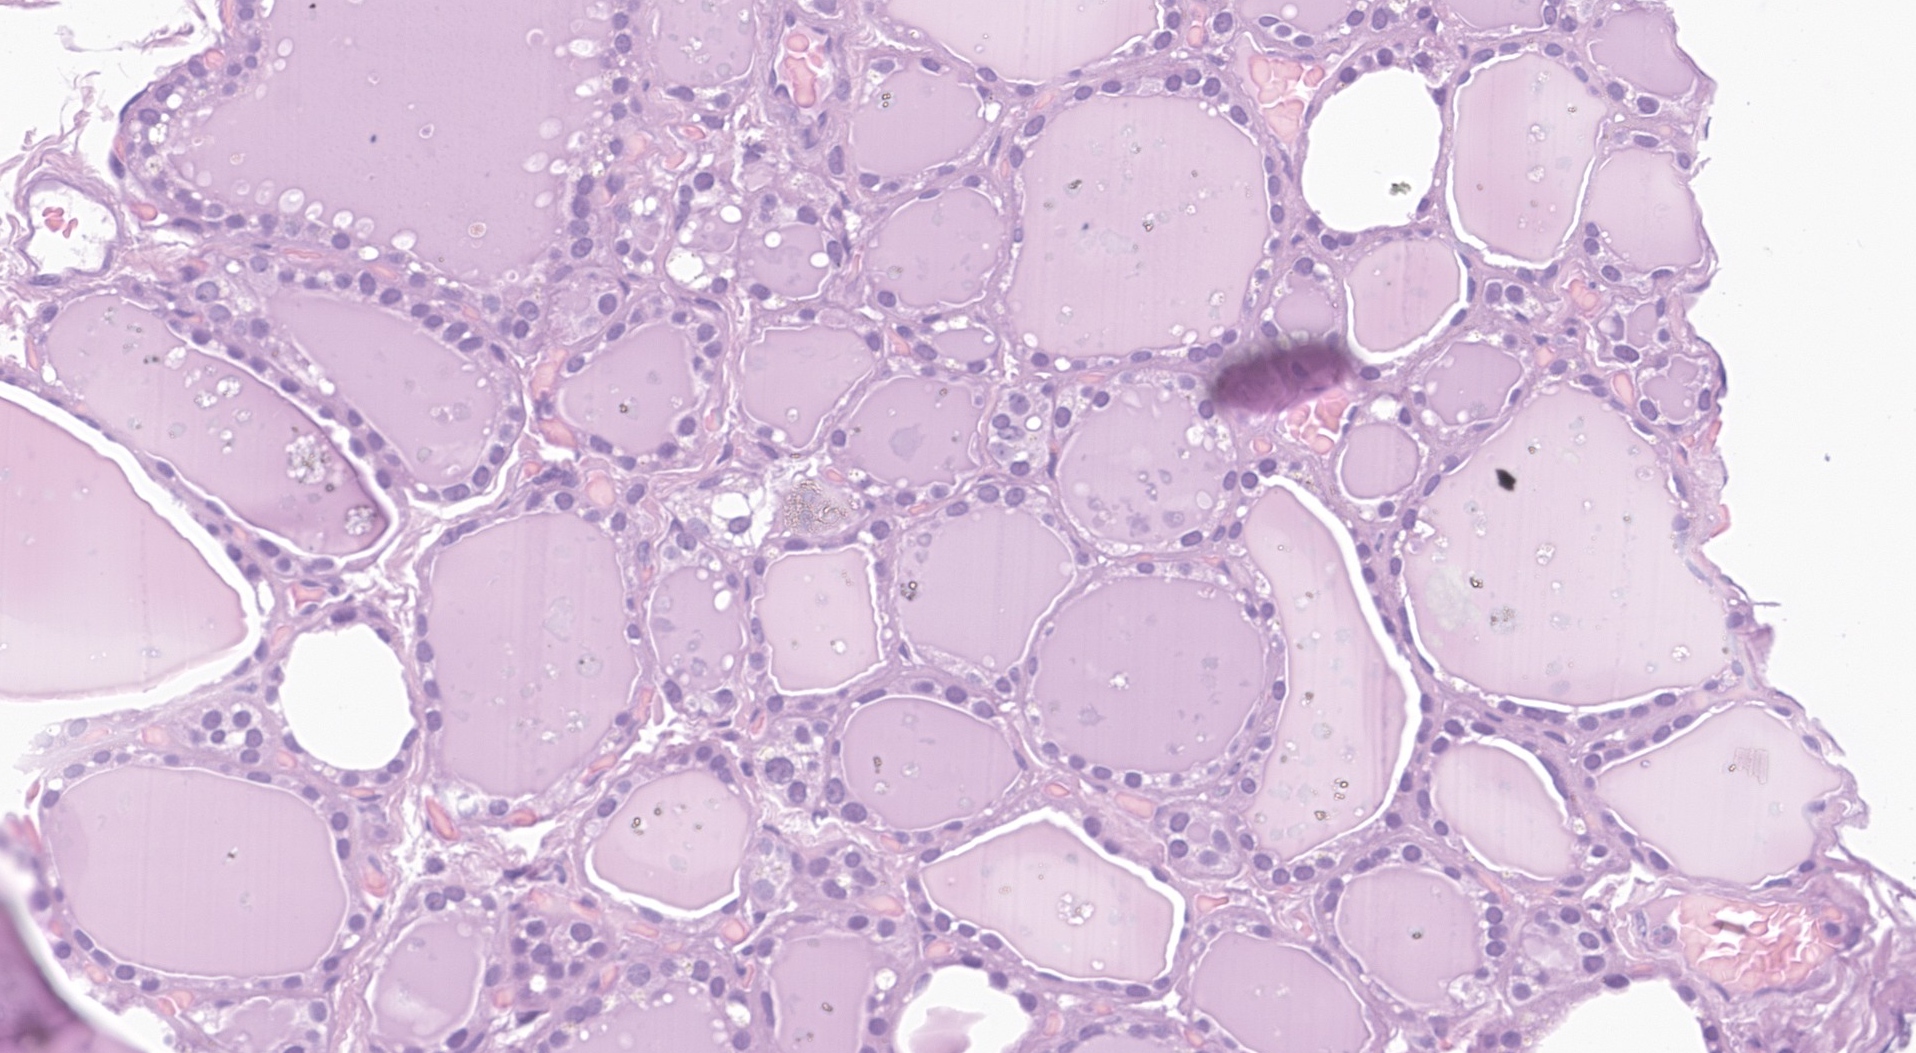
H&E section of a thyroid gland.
Microscopy: thyroid tissue without features of papillary carcinoma.